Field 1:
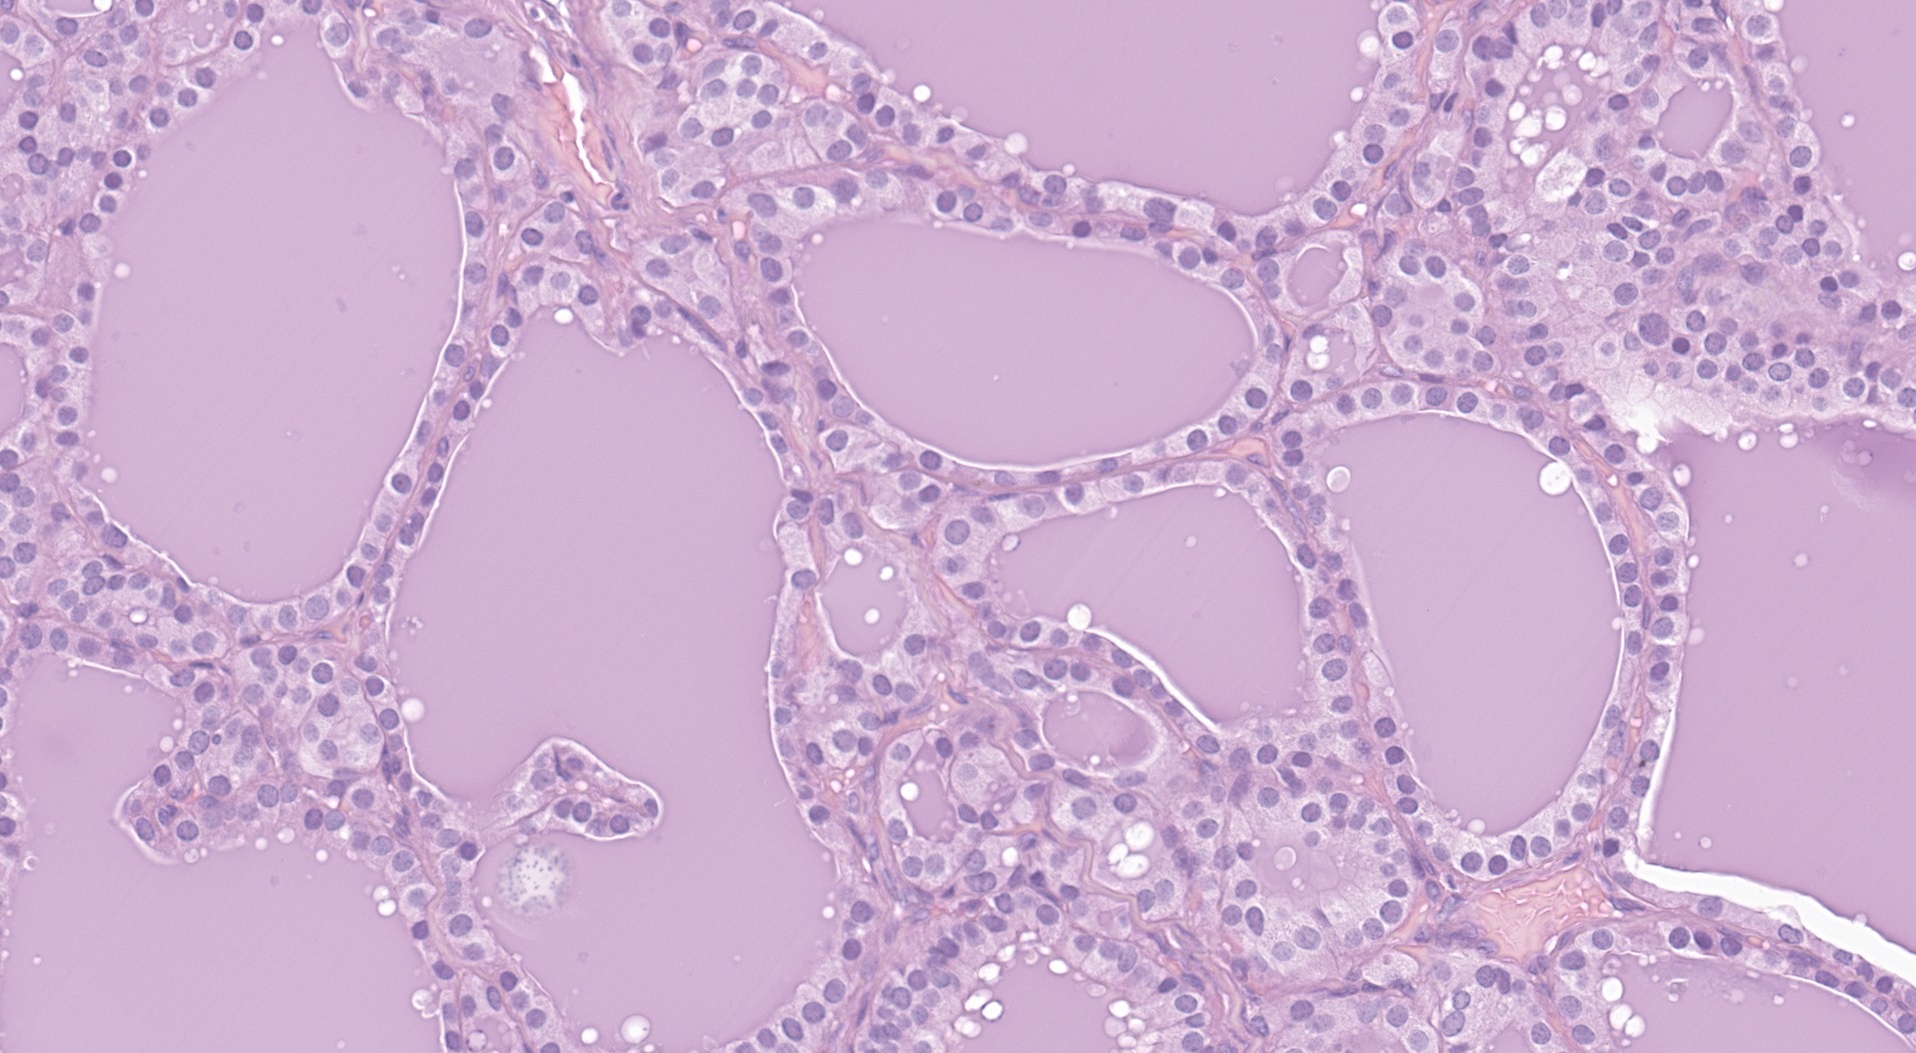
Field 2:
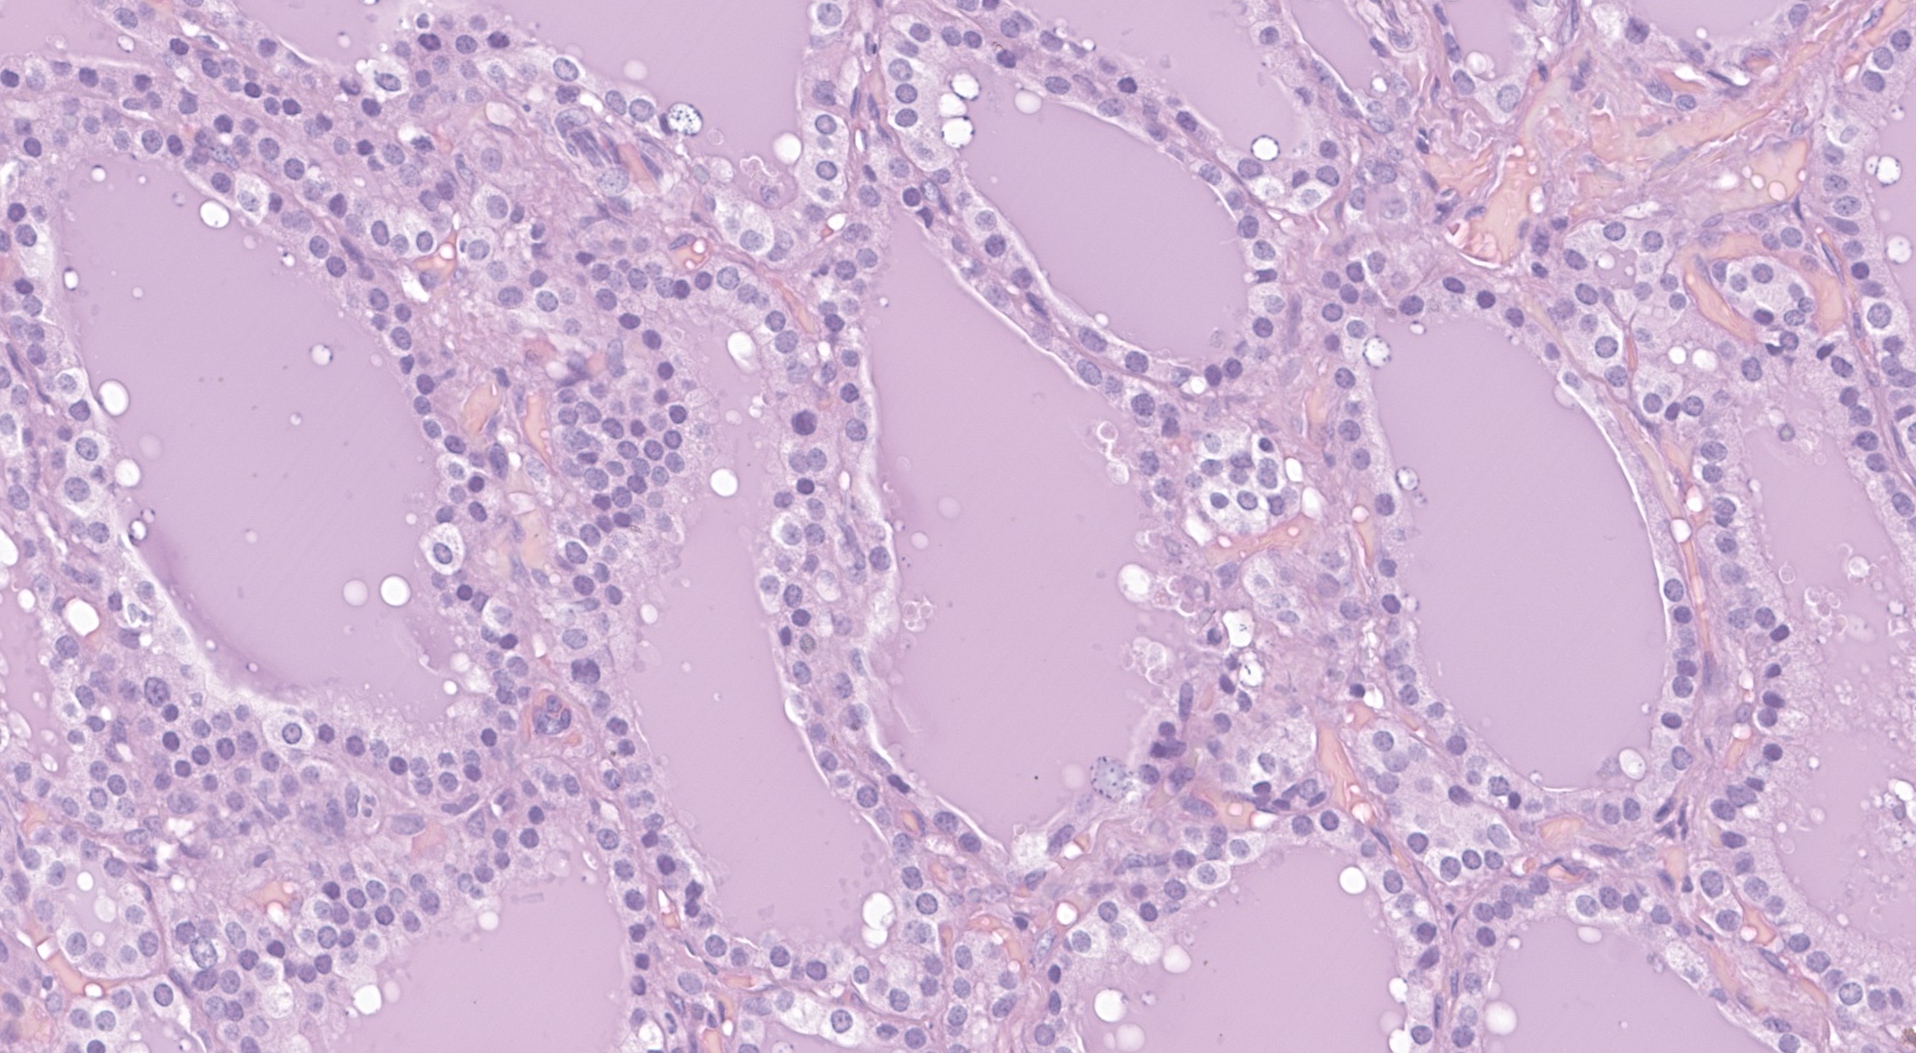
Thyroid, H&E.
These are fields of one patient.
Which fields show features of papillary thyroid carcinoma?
None of them.